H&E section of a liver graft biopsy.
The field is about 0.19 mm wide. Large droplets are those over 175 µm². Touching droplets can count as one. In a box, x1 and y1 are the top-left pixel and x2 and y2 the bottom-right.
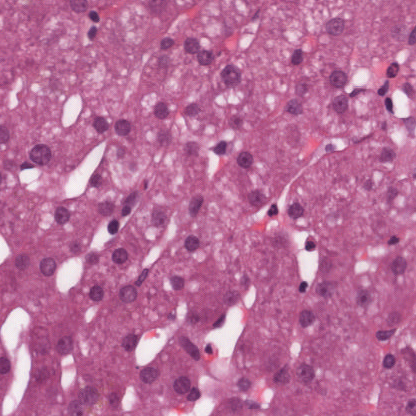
Fat droplets take up about 1.5% of the tissue in this field, only small droplets, about 30 in all.